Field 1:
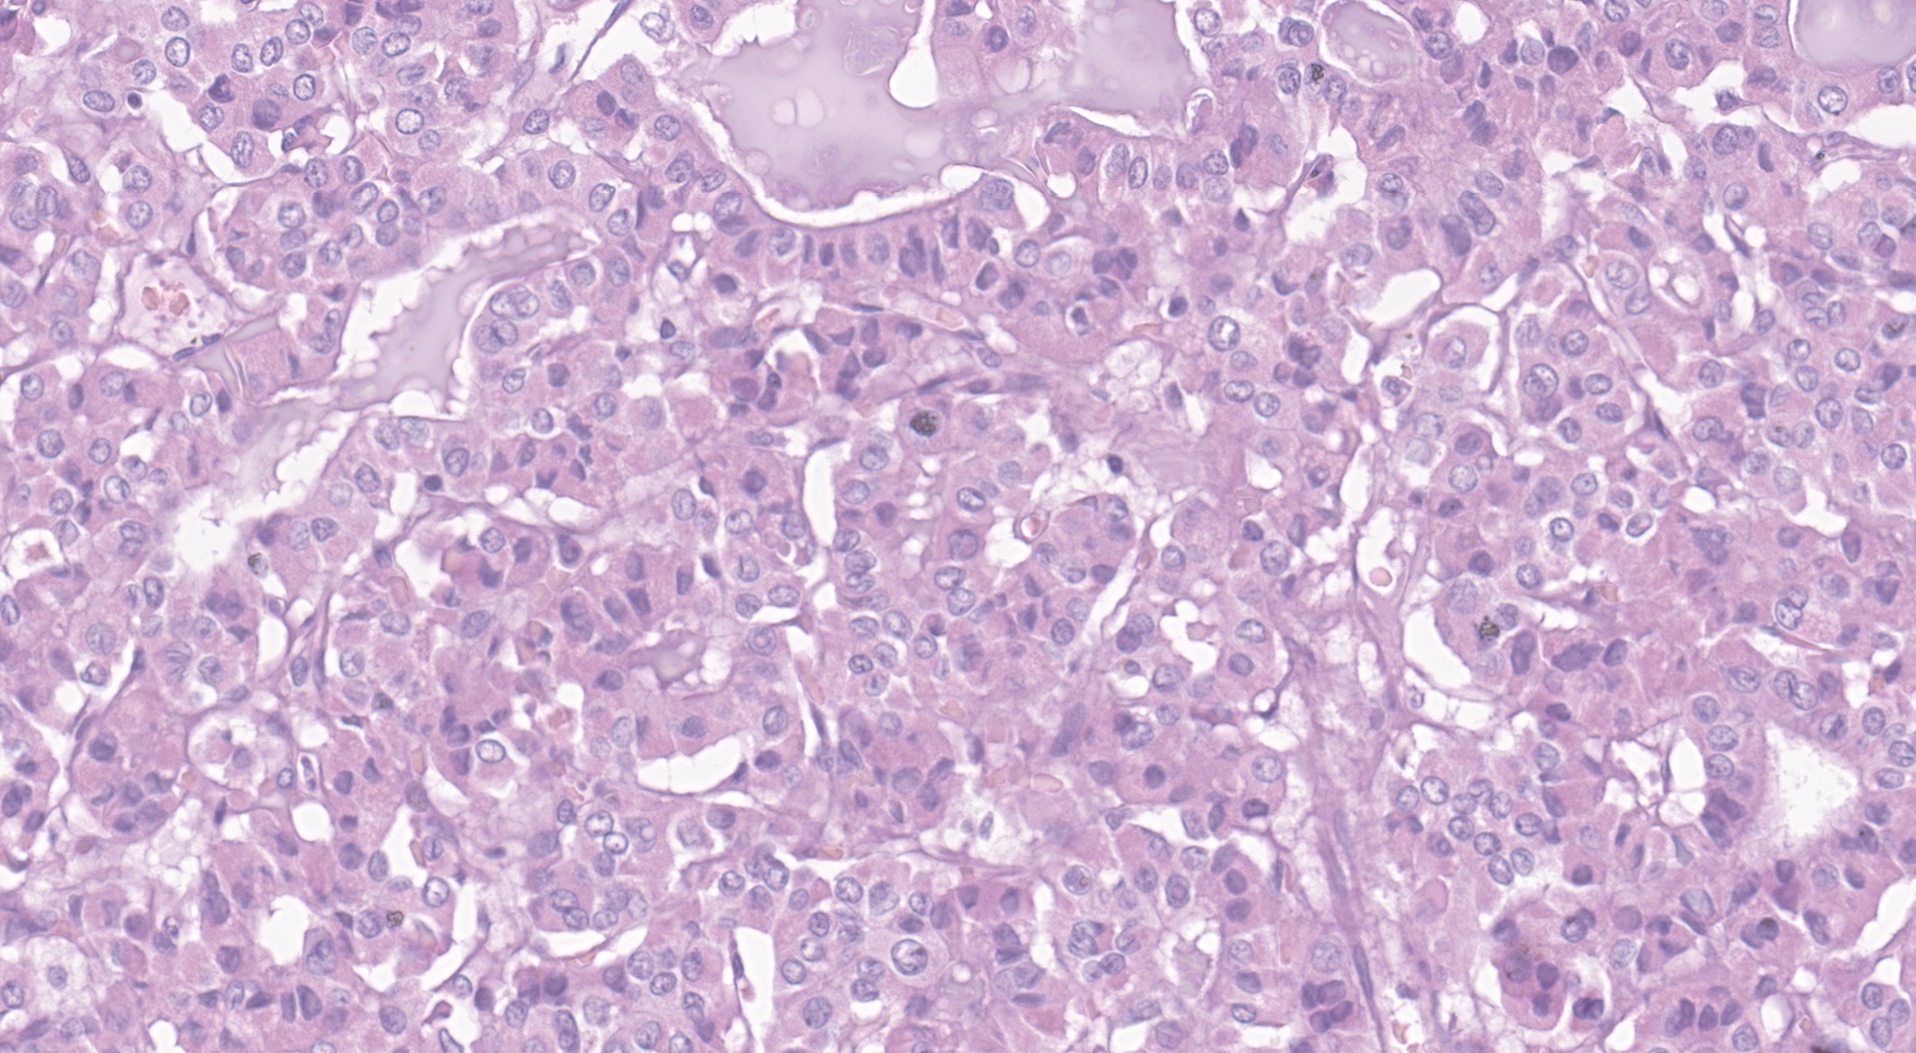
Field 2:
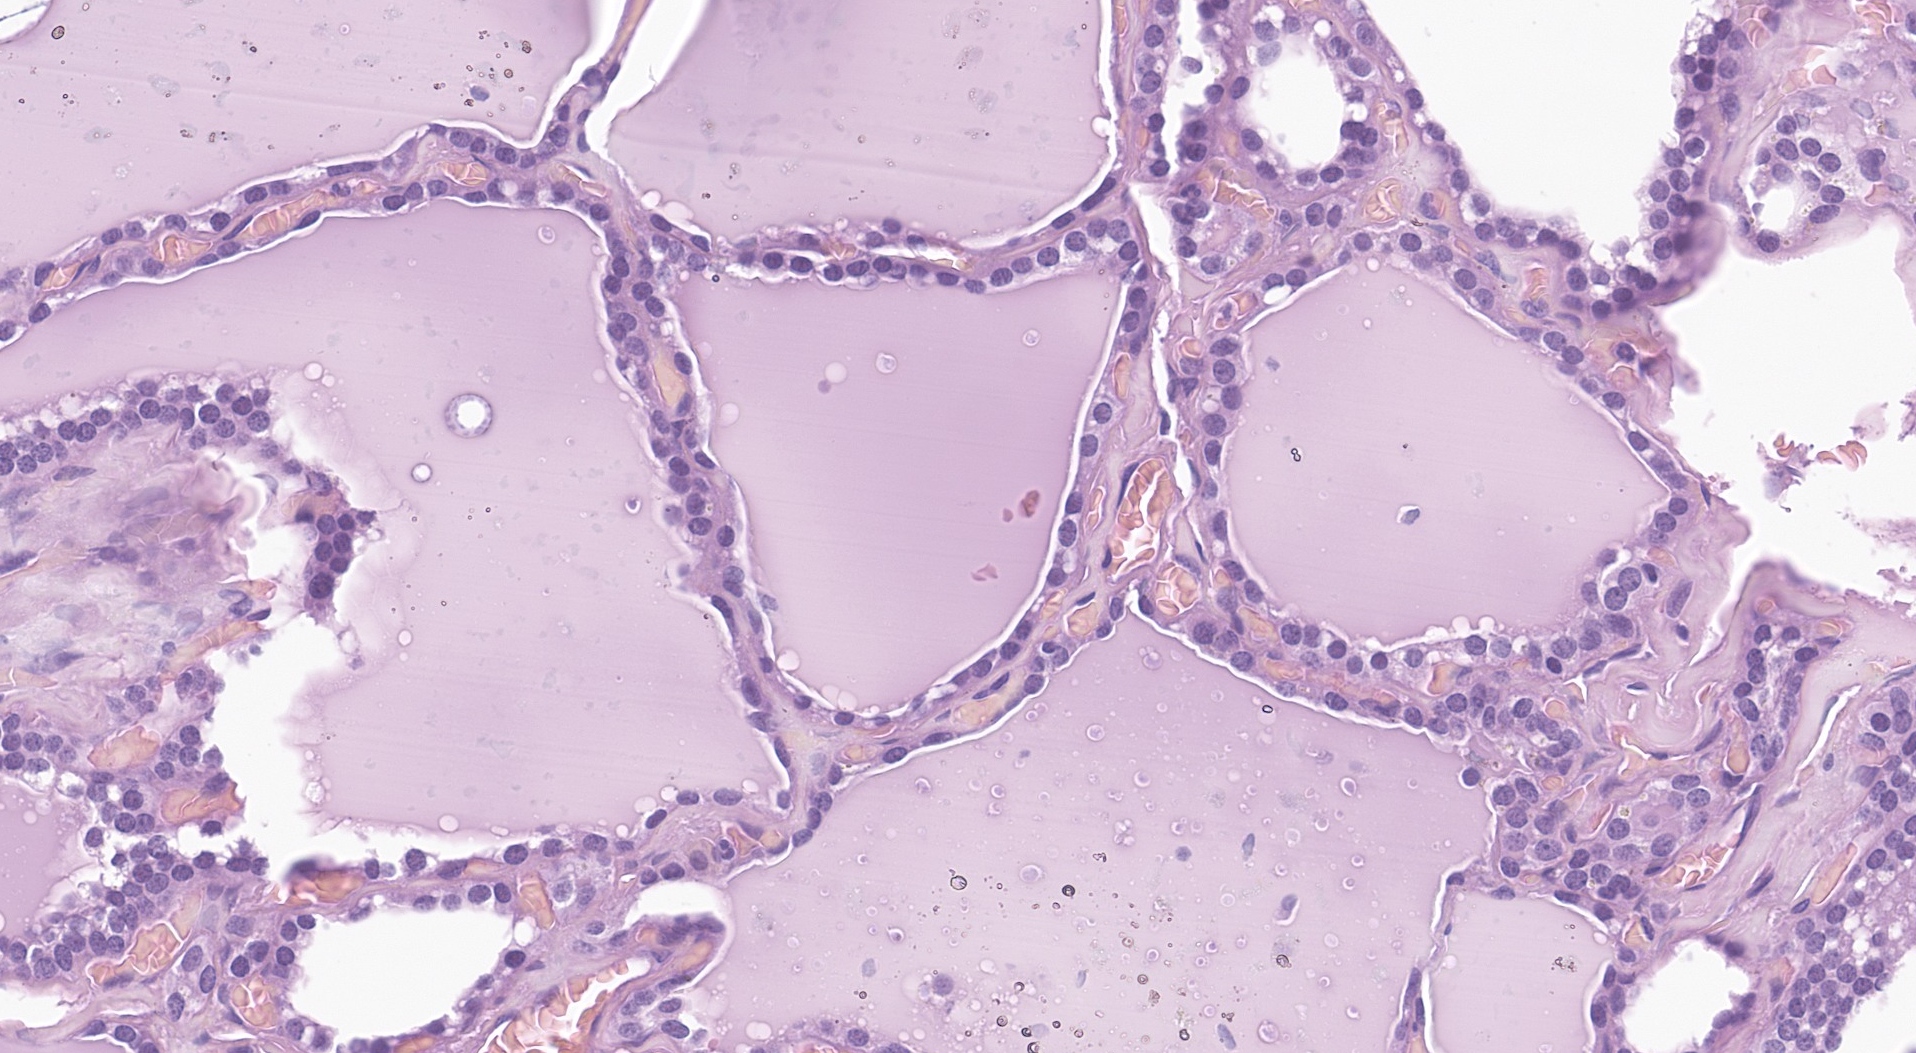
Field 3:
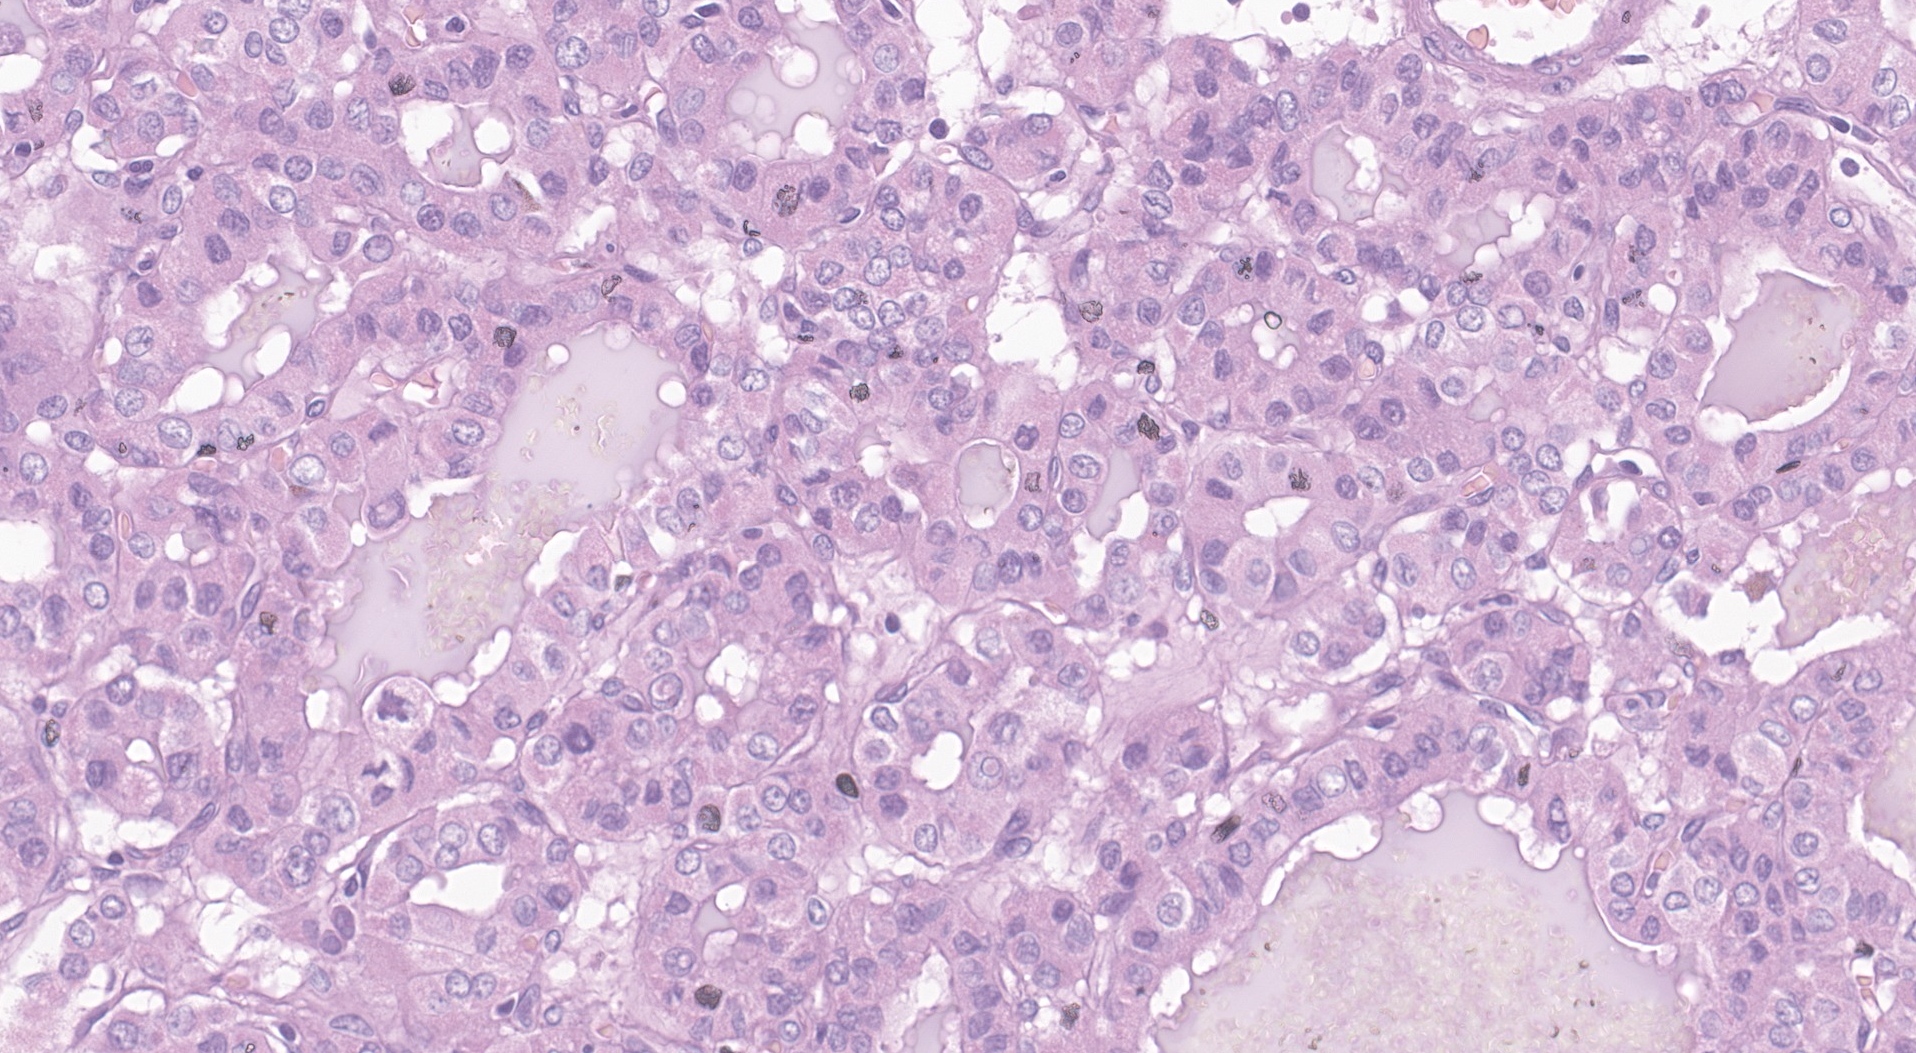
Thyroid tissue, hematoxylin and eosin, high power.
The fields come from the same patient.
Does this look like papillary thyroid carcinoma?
Field 1: features of papillary thyroid carcinoma (PTC).
Field 2: thyroid tissue without features of papillary carcinoma.
Field 3: features of papillary thyroid carcinoma (PTC).